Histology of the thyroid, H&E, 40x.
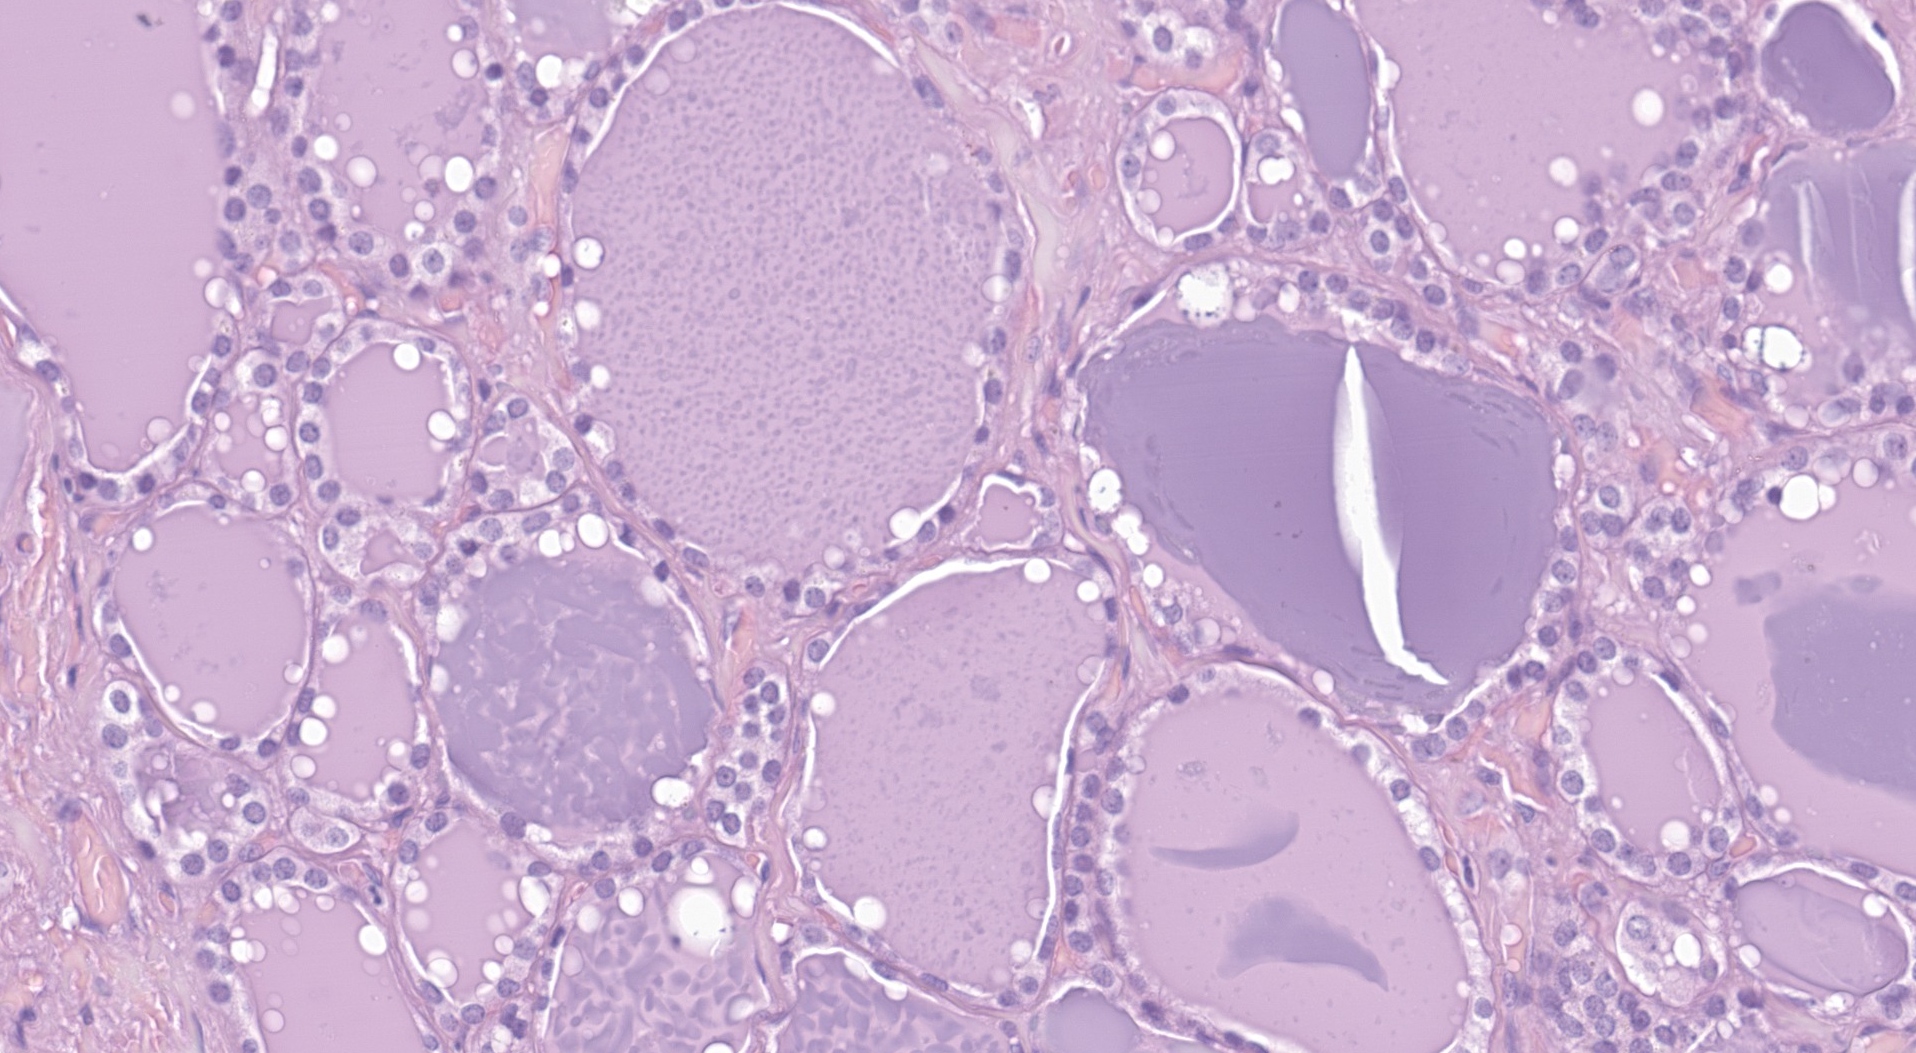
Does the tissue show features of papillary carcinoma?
No. This thyroid tissue does not look like papillary carcinoma.